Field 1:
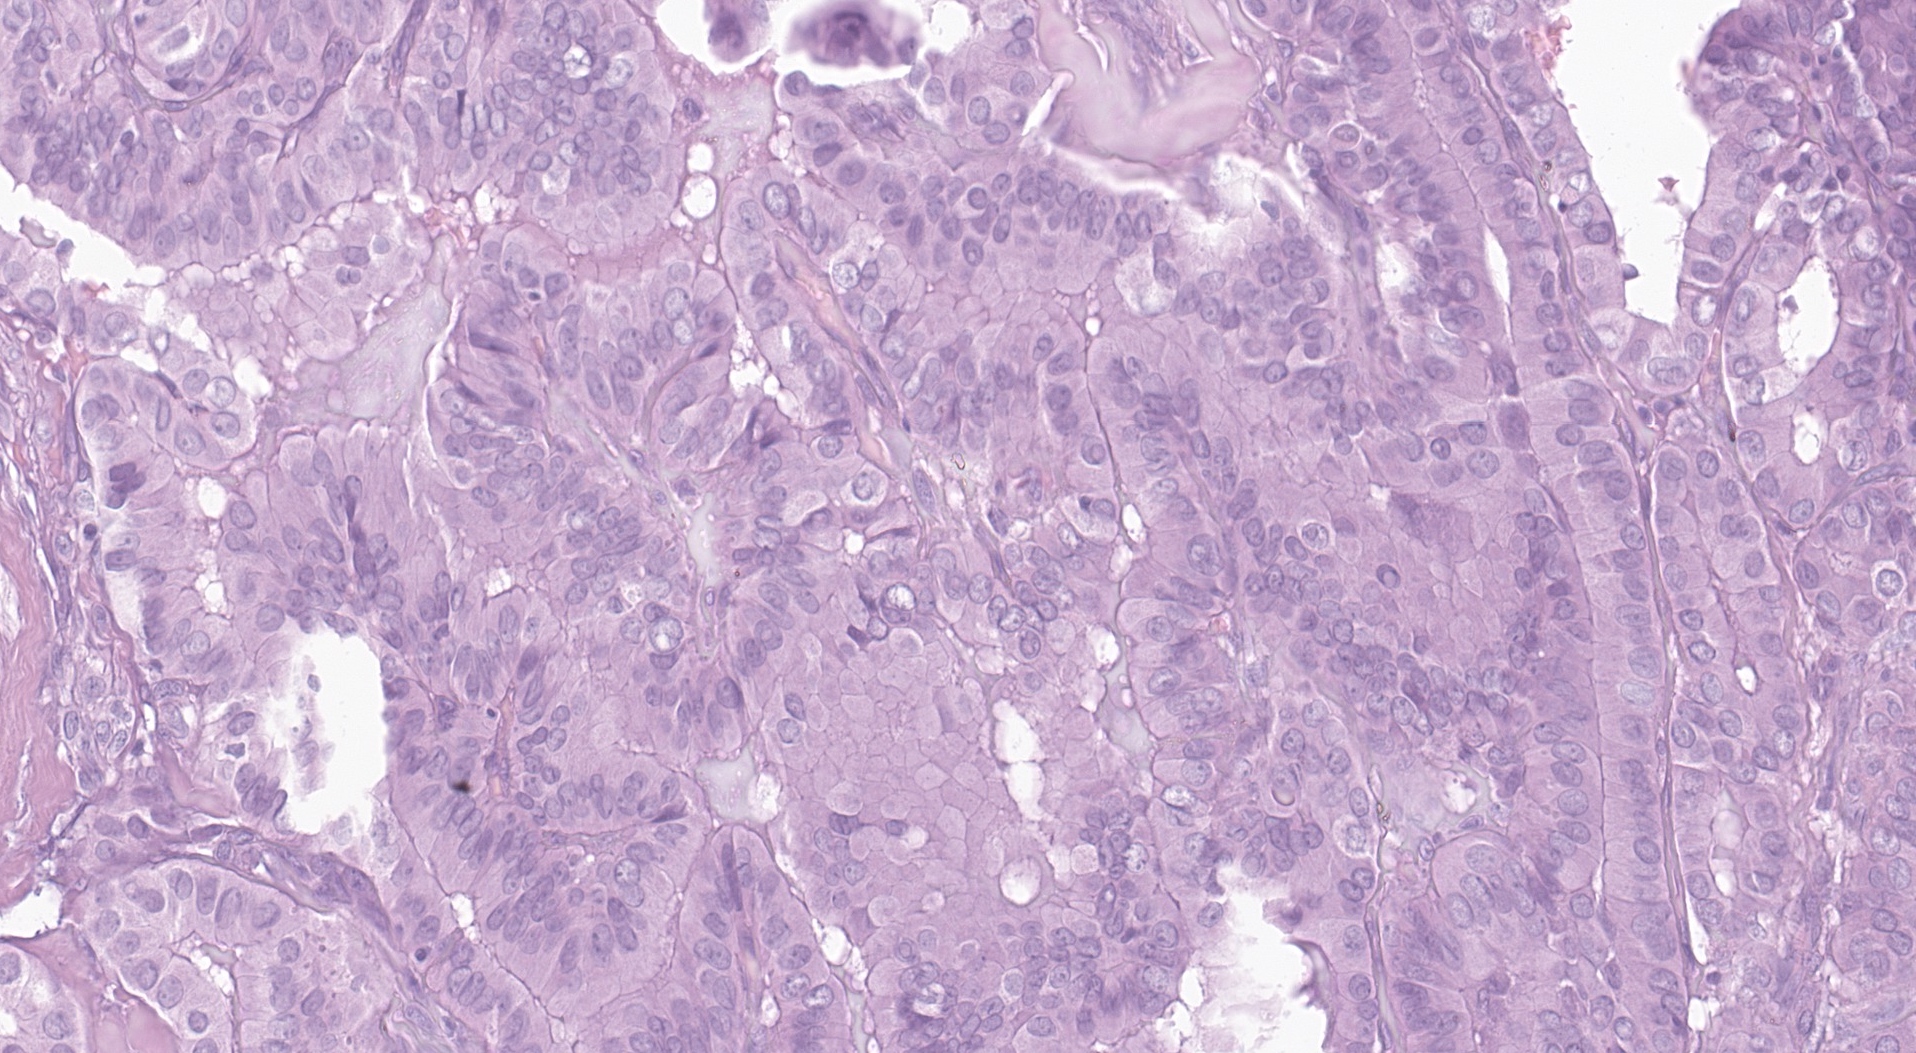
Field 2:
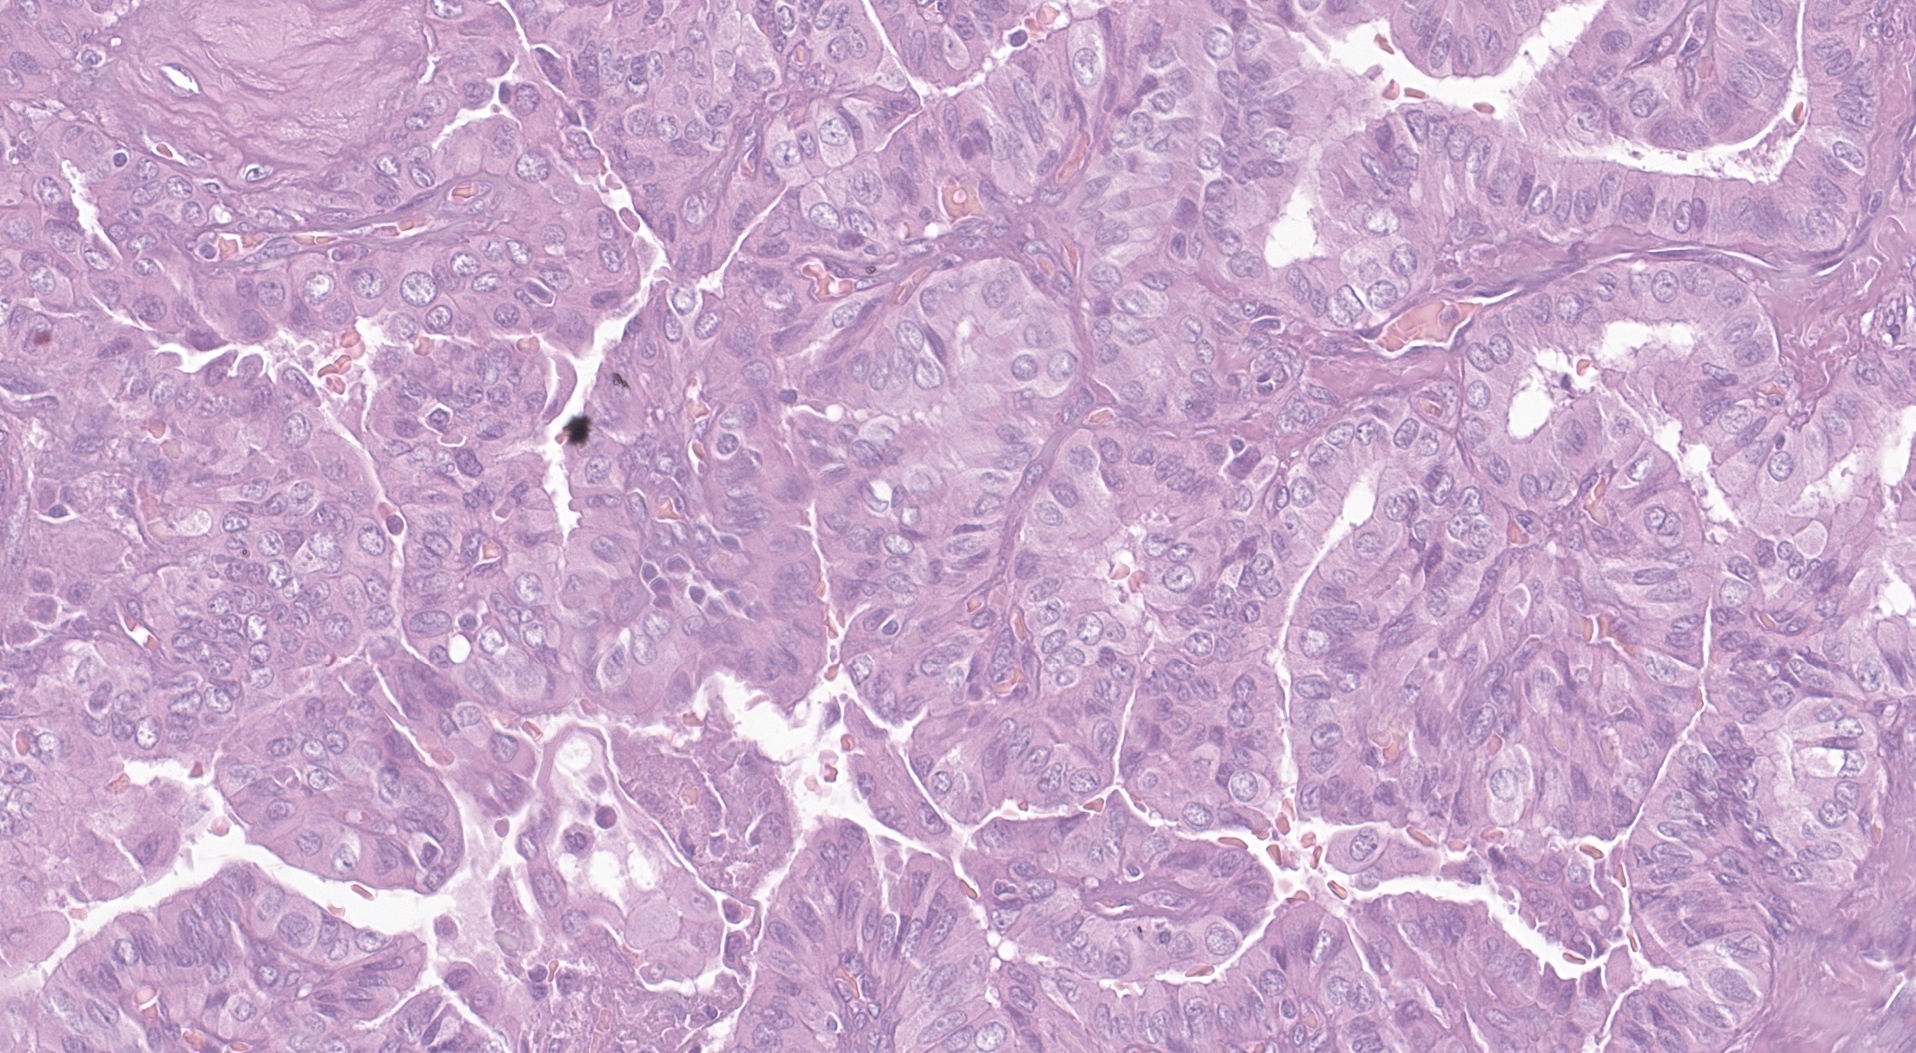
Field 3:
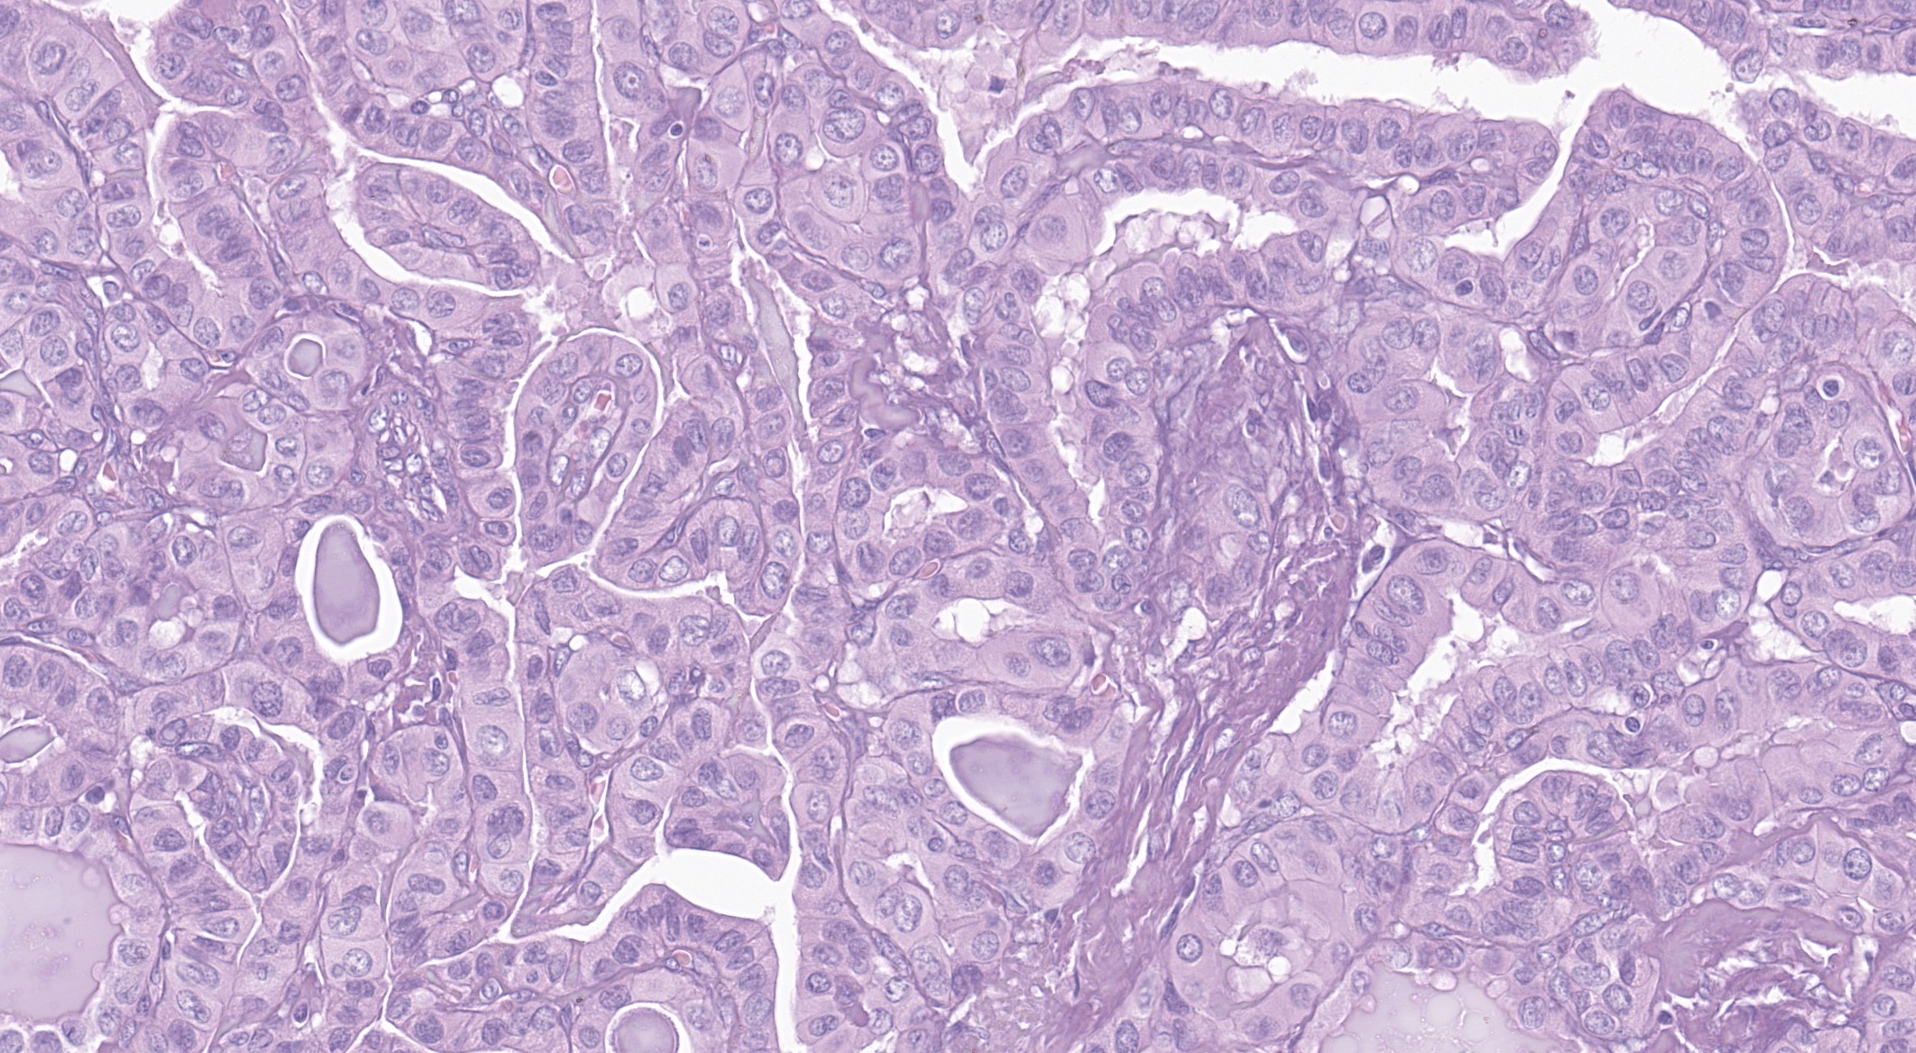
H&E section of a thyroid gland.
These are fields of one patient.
Field 1: features of papillary thyroid carcinoma.
Field 2: features of papillary thyroid carcinoma.
Field 3: features of papillary thyroid carcinoma.